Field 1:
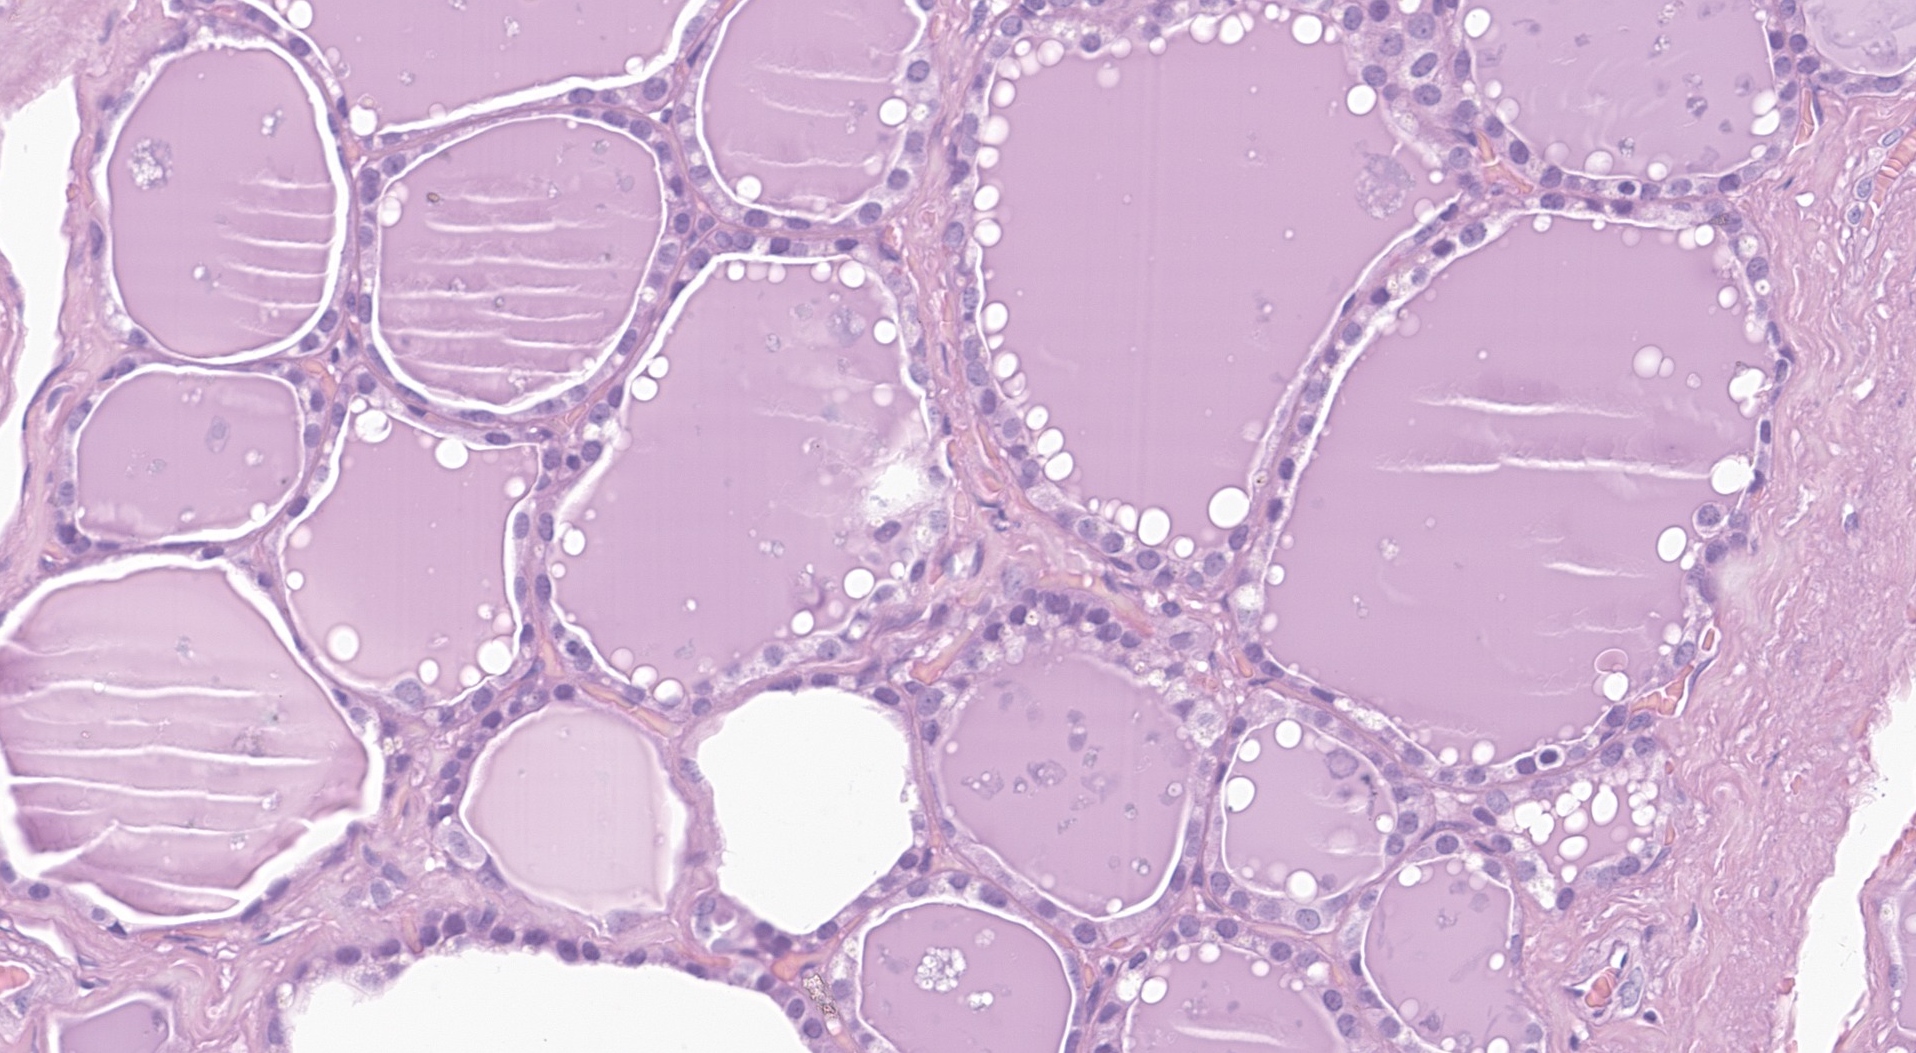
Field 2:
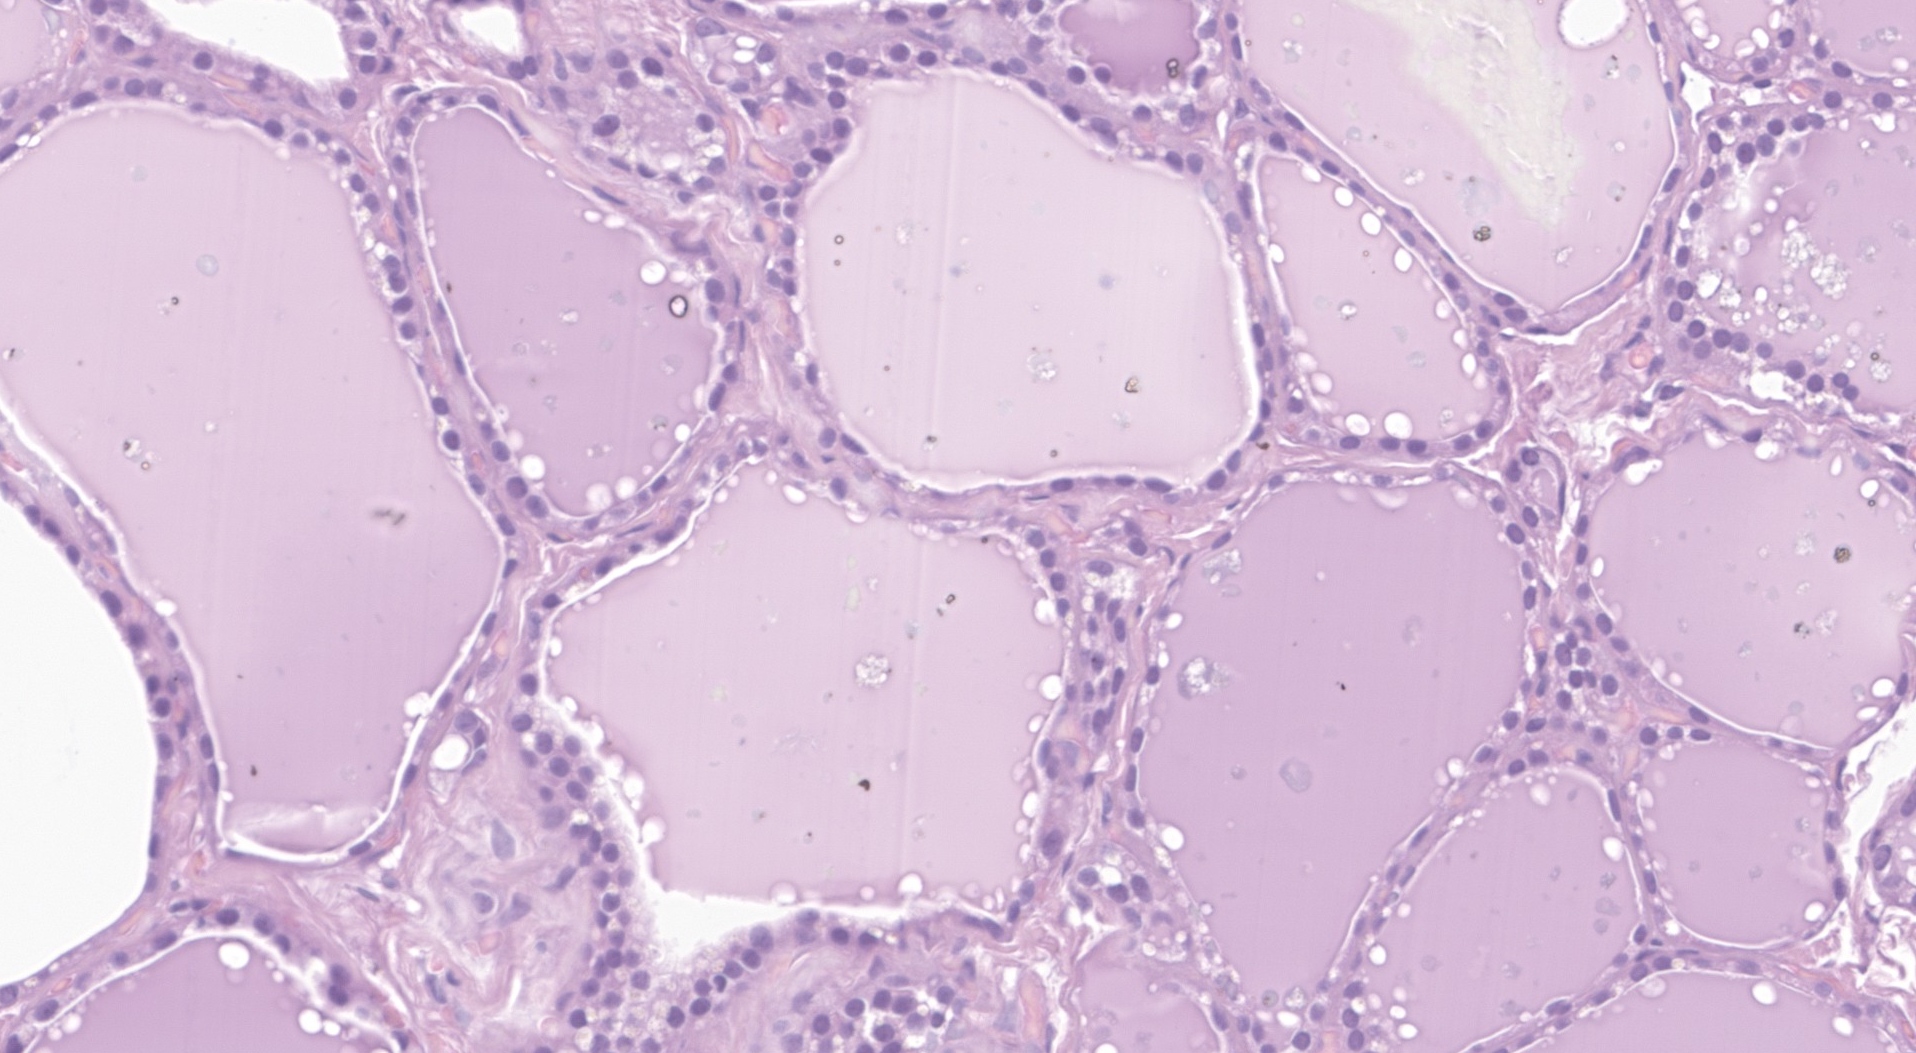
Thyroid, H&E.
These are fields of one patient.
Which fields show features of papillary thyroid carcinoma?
None of them.